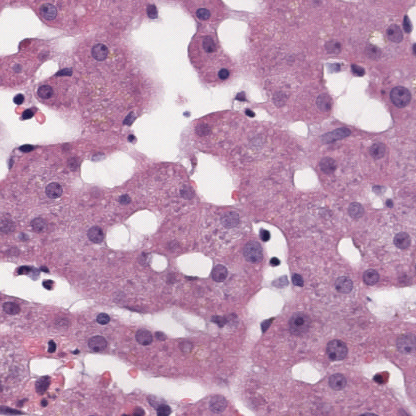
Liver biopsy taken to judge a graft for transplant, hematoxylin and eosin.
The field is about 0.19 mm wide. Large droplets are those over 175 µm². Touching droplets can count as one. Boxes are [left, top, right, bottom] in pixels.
Fat droplets take up under 0.5% of the tissue in this field, only small droplets, 2 in all.